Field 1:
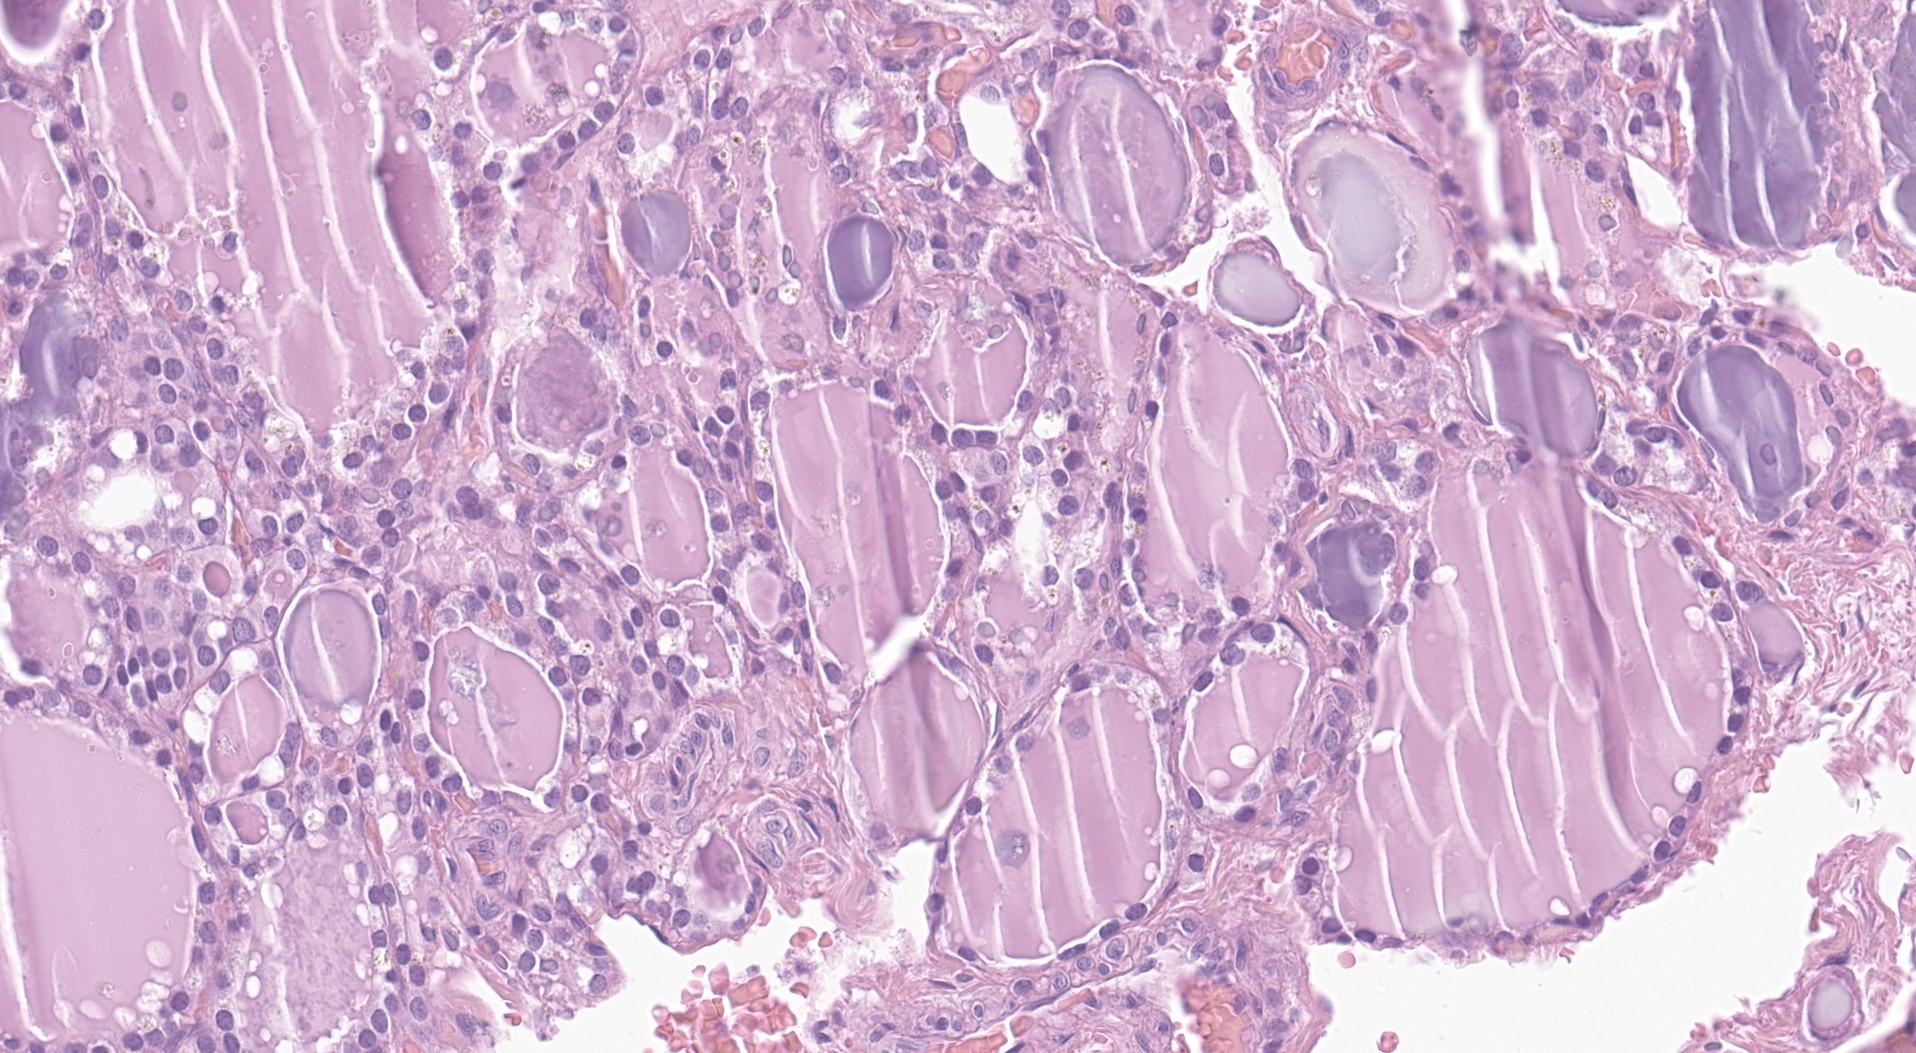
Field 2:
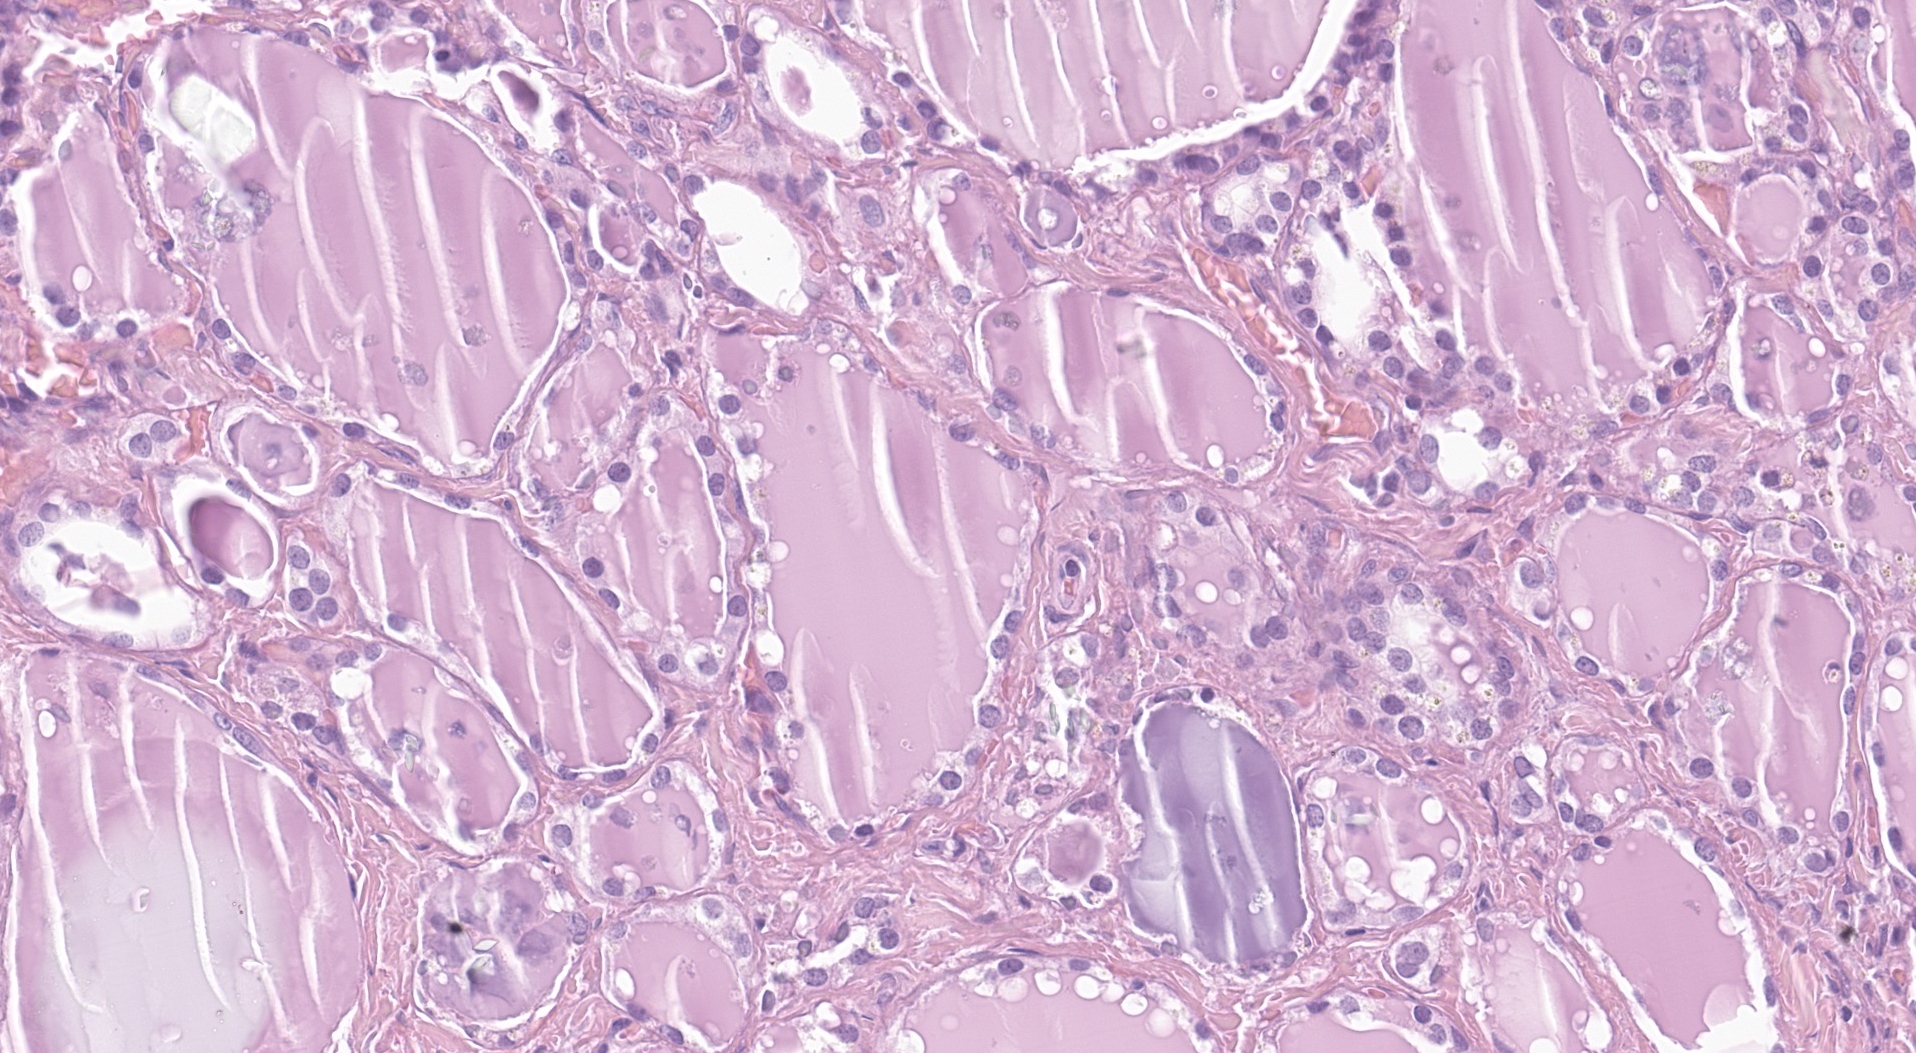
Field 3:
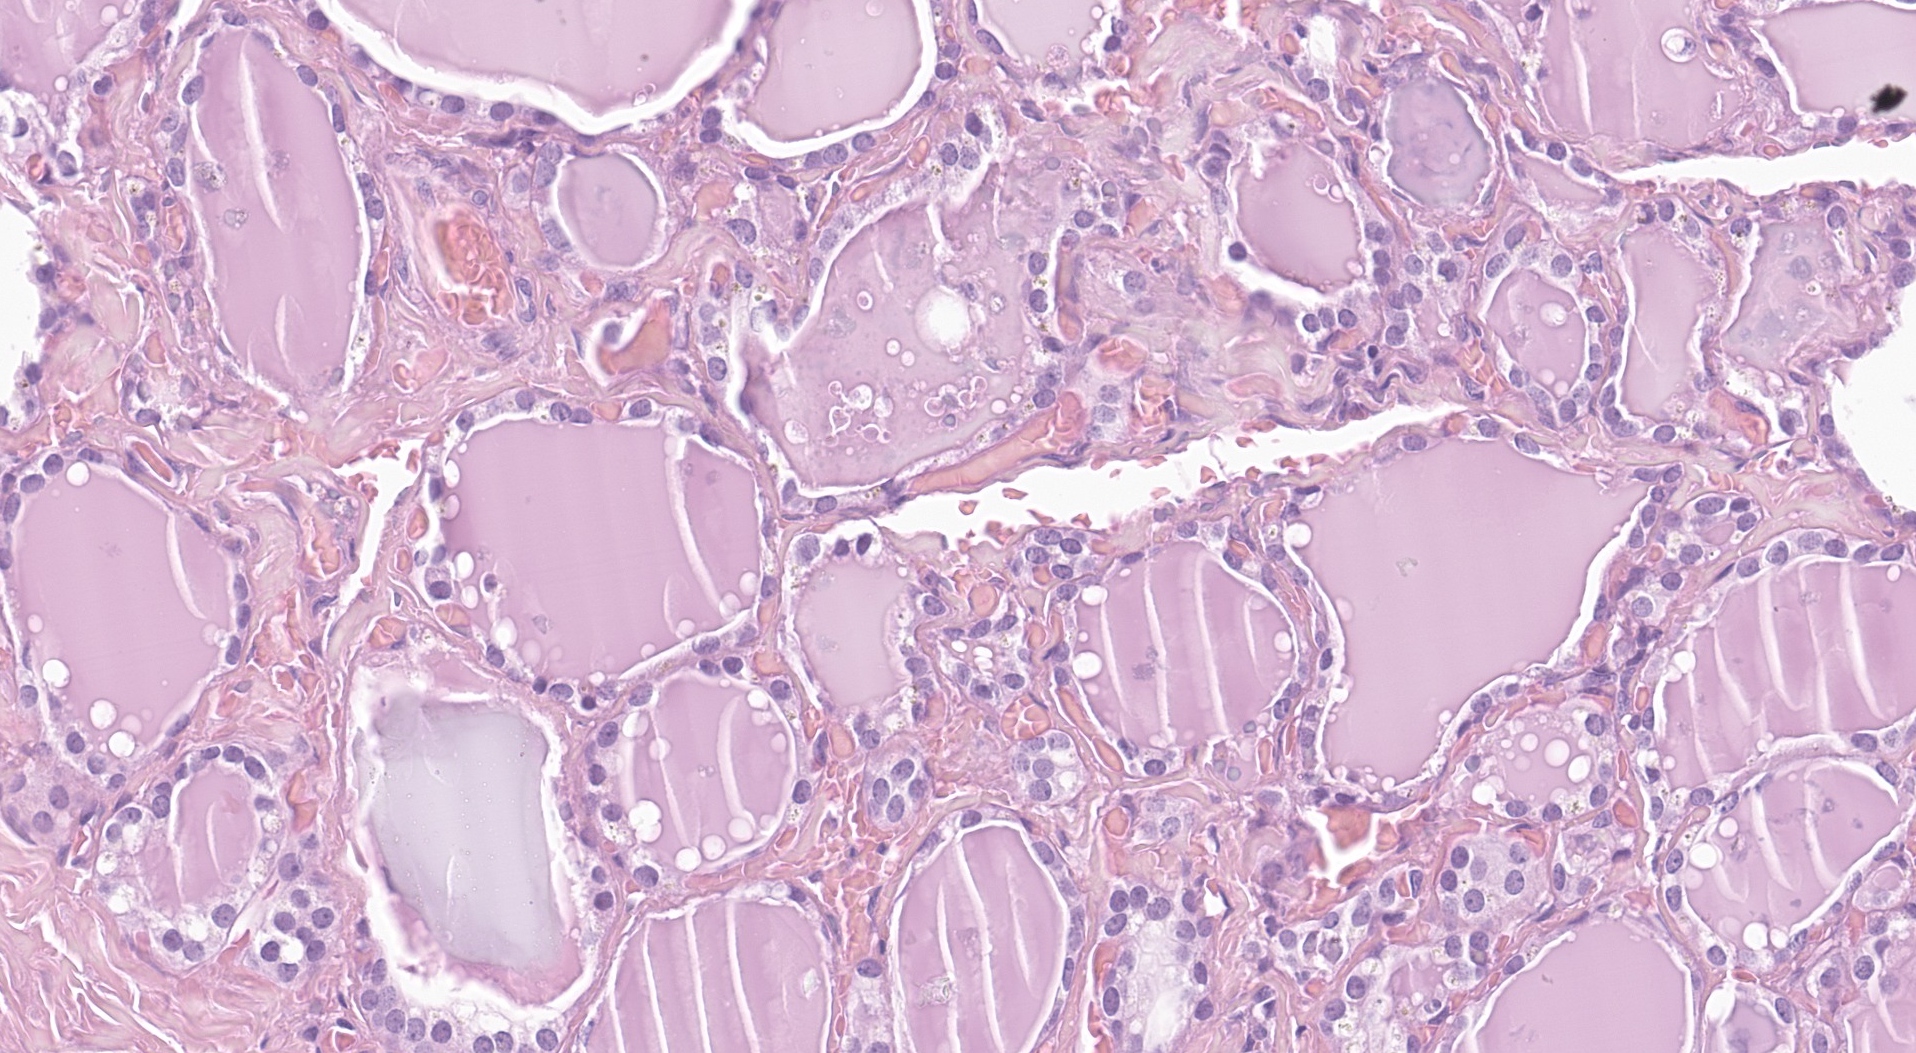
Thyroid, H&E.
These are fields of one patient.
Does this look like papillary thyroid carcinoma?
No. There are no features of papillary thyroid carcinoma.